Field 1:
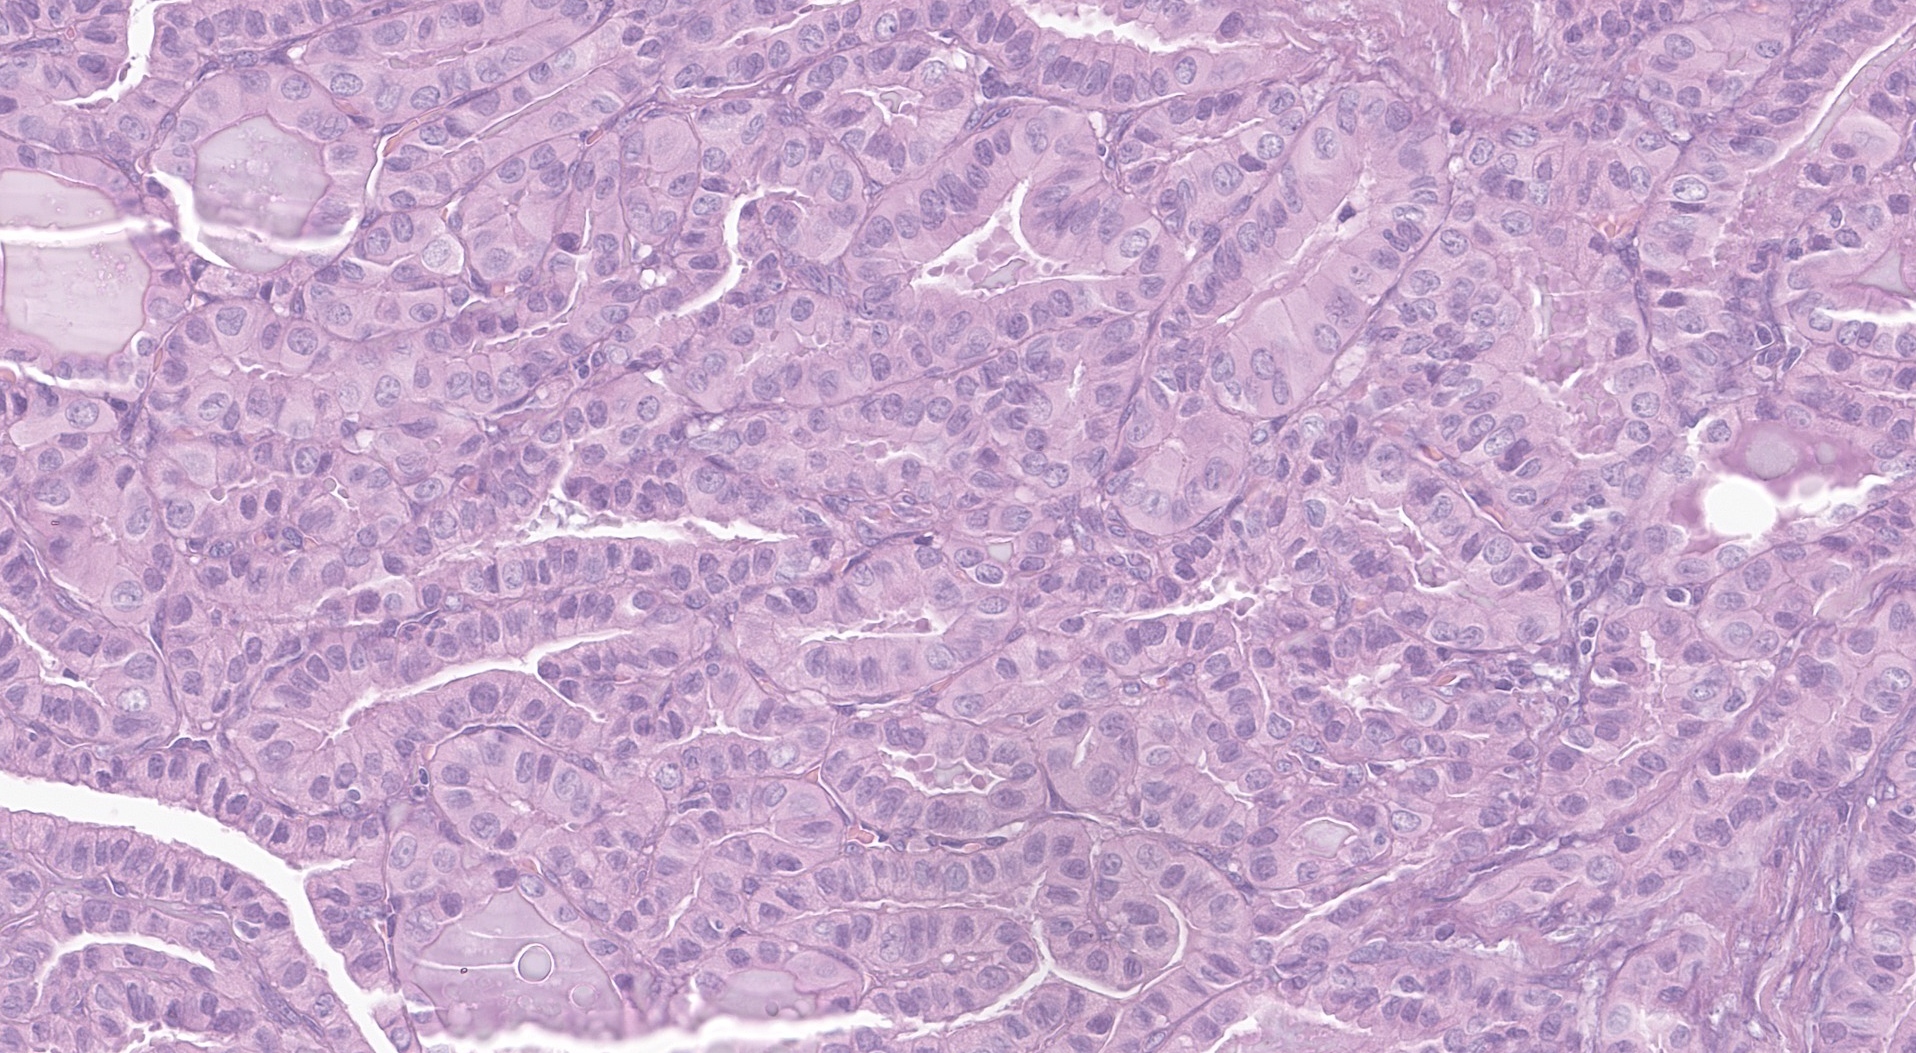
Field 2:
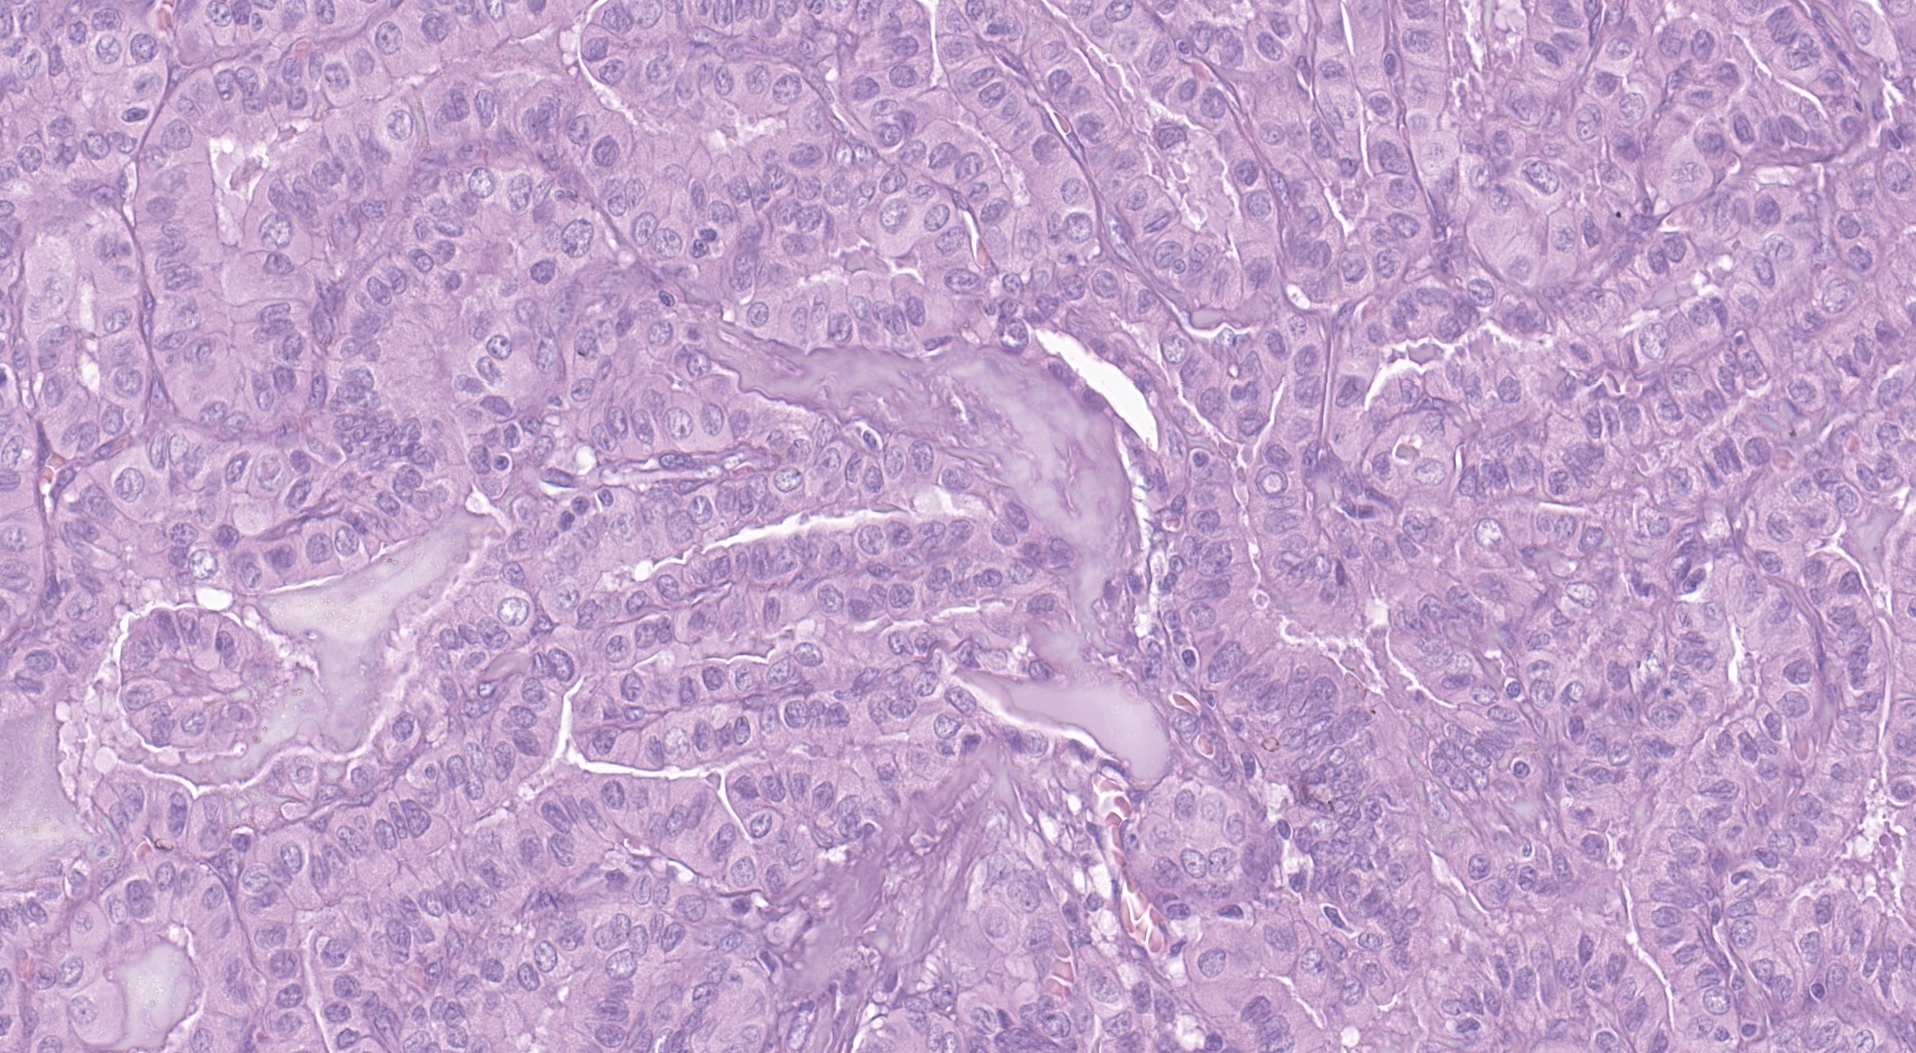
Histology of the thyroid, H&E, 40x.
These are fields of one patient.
The tissue shows features of papillary thyroid carcinoma.